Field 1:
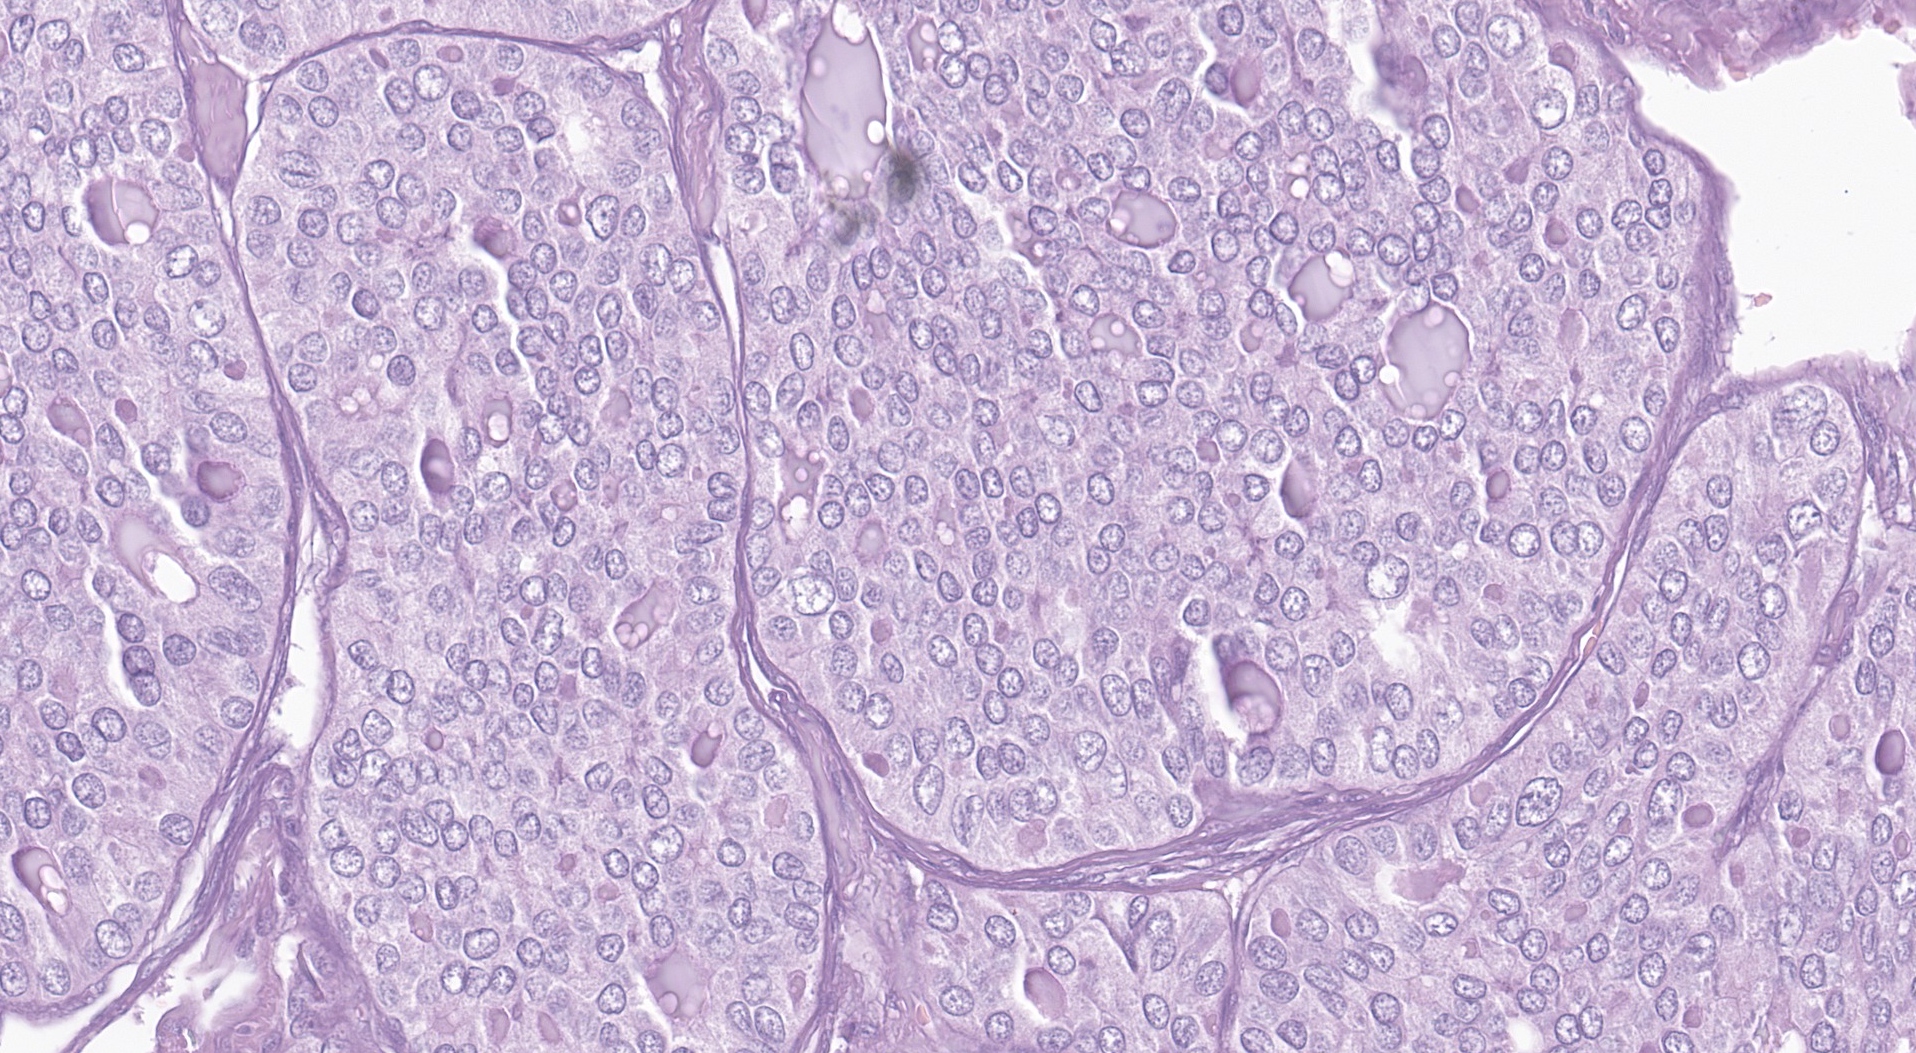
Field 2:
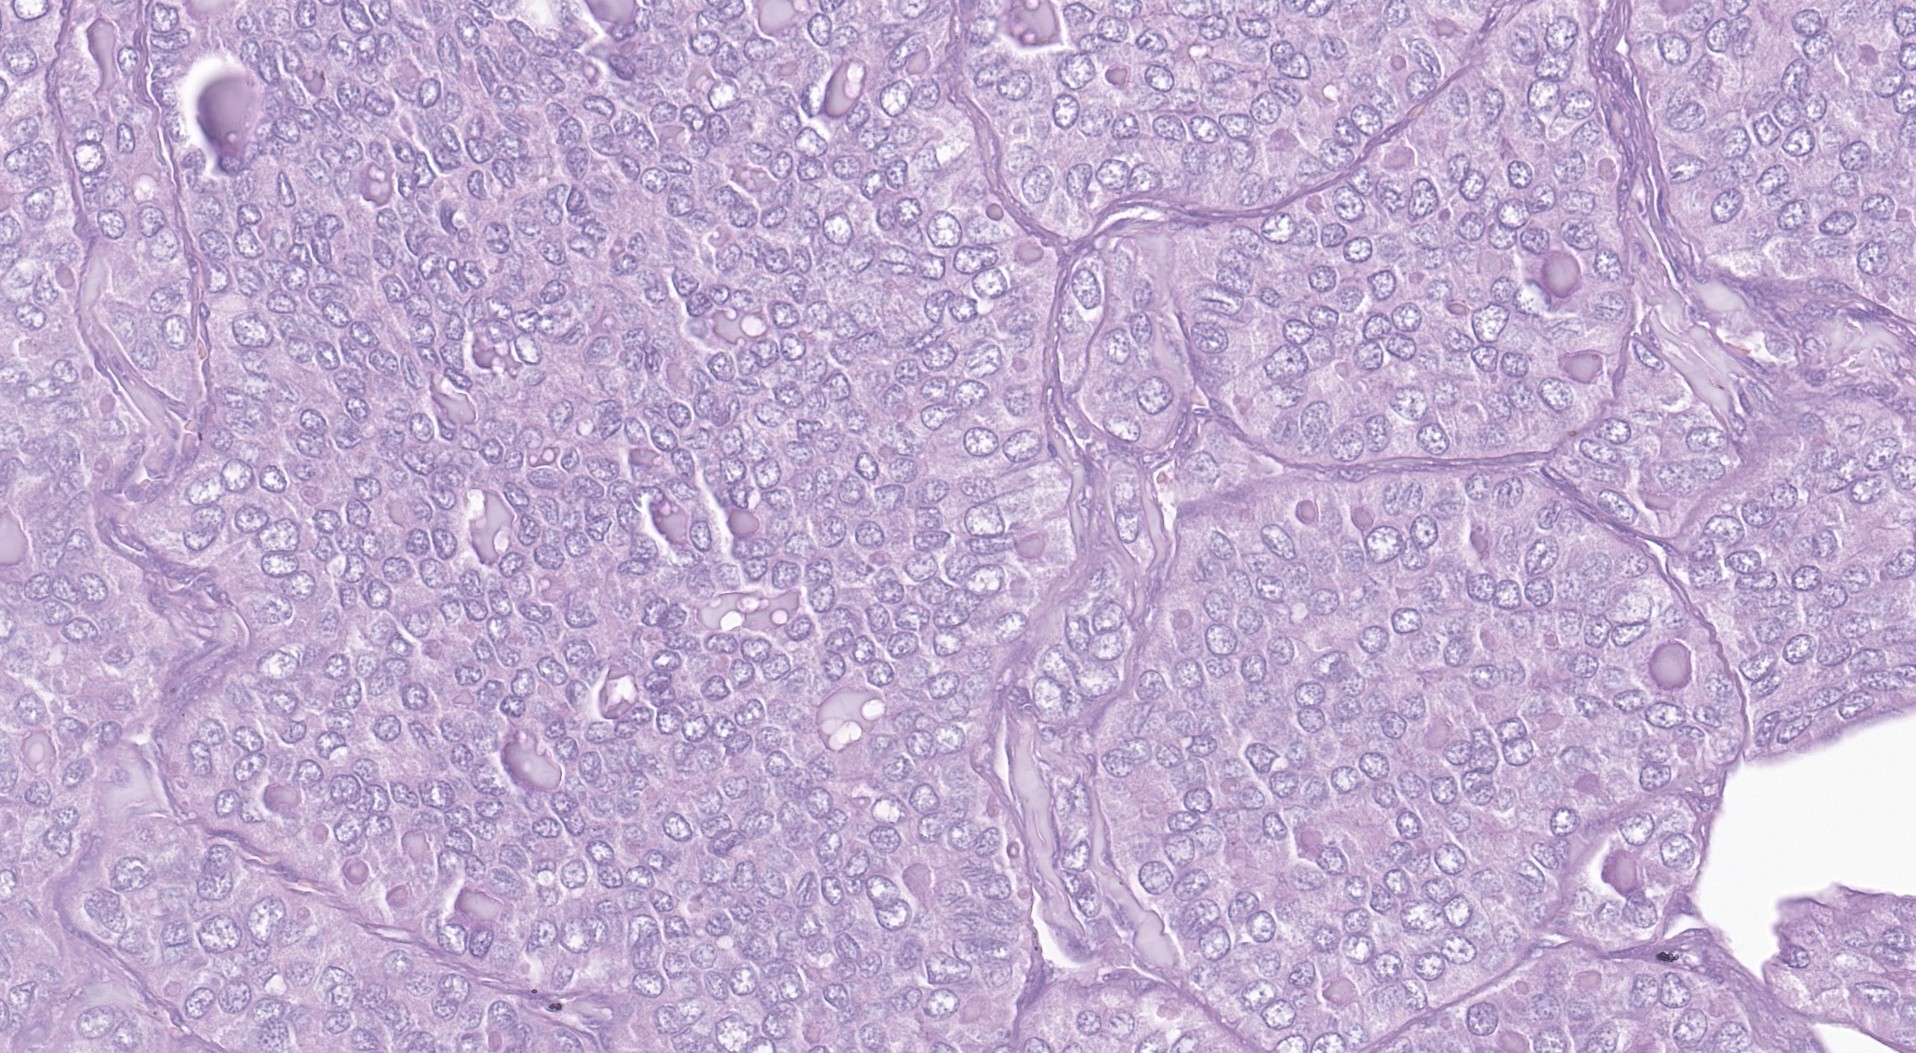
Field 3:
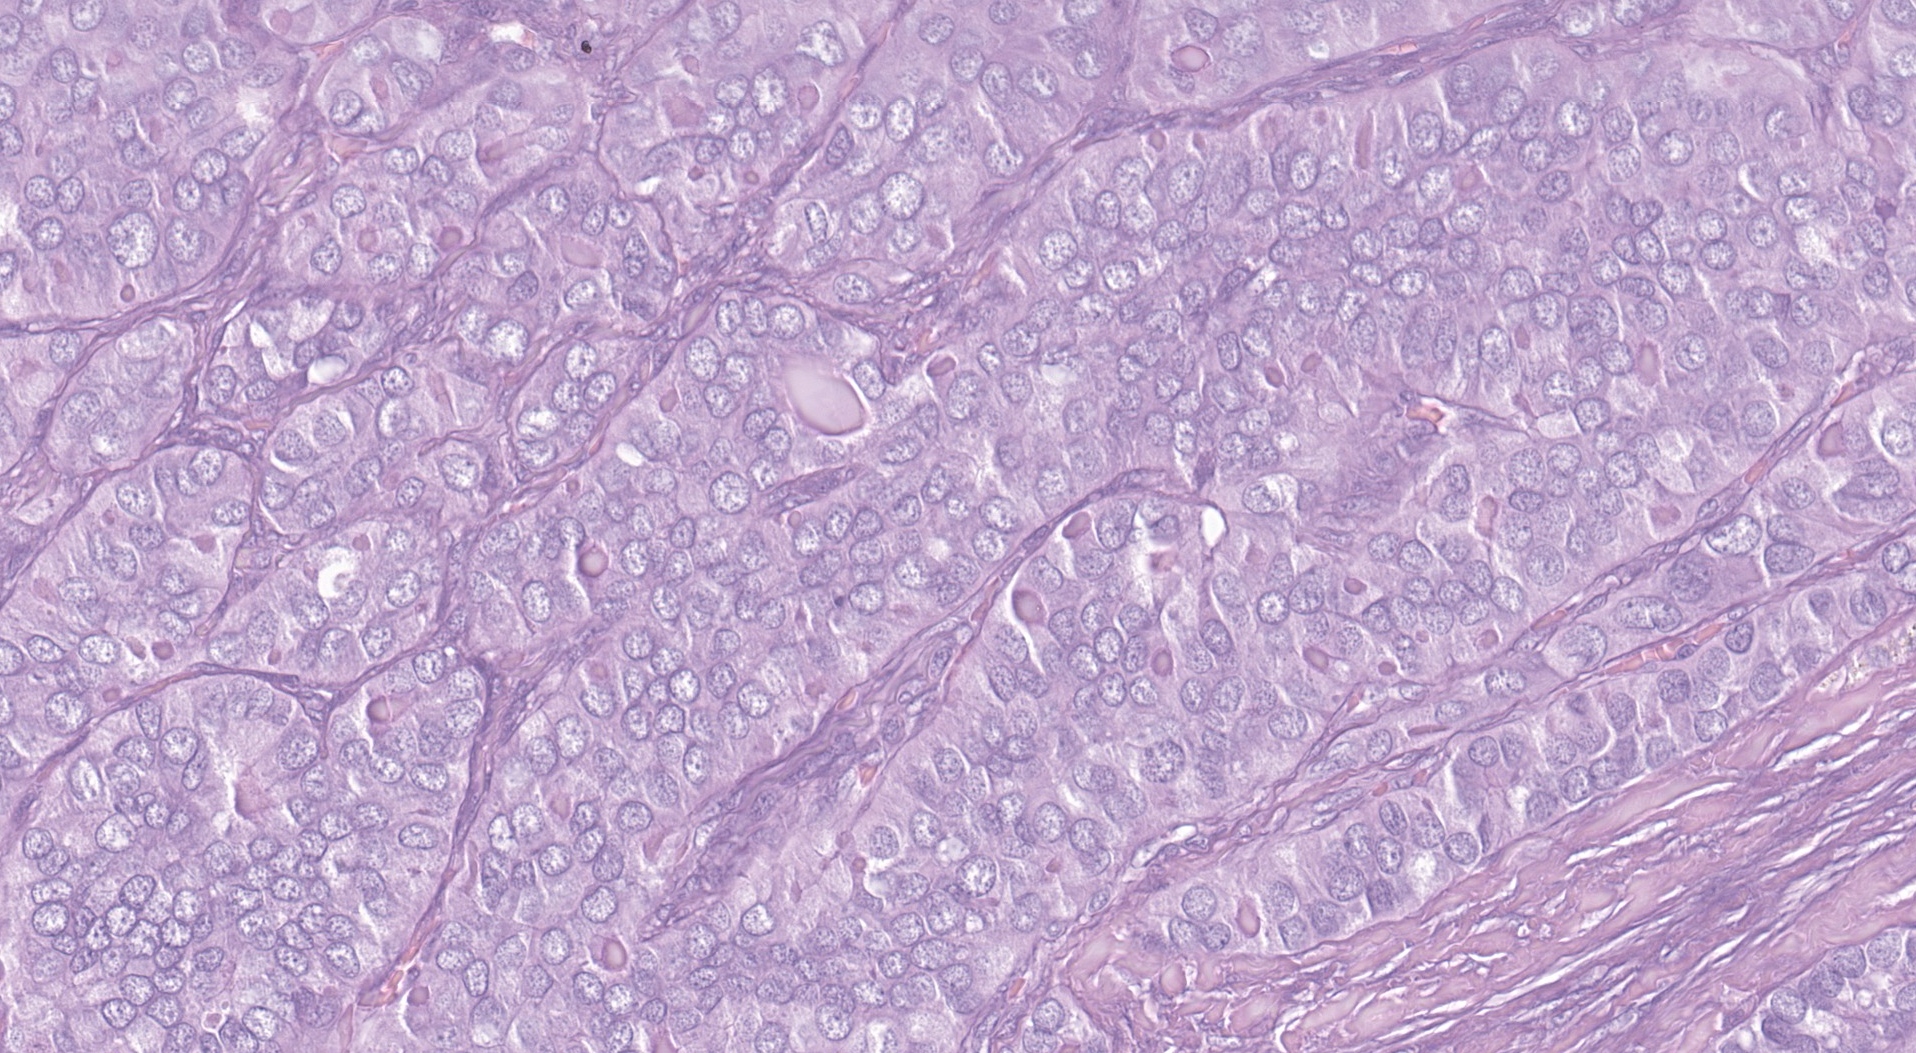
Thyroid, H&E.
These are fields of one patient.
The appearance is that of papillary thyroid carcinoma.